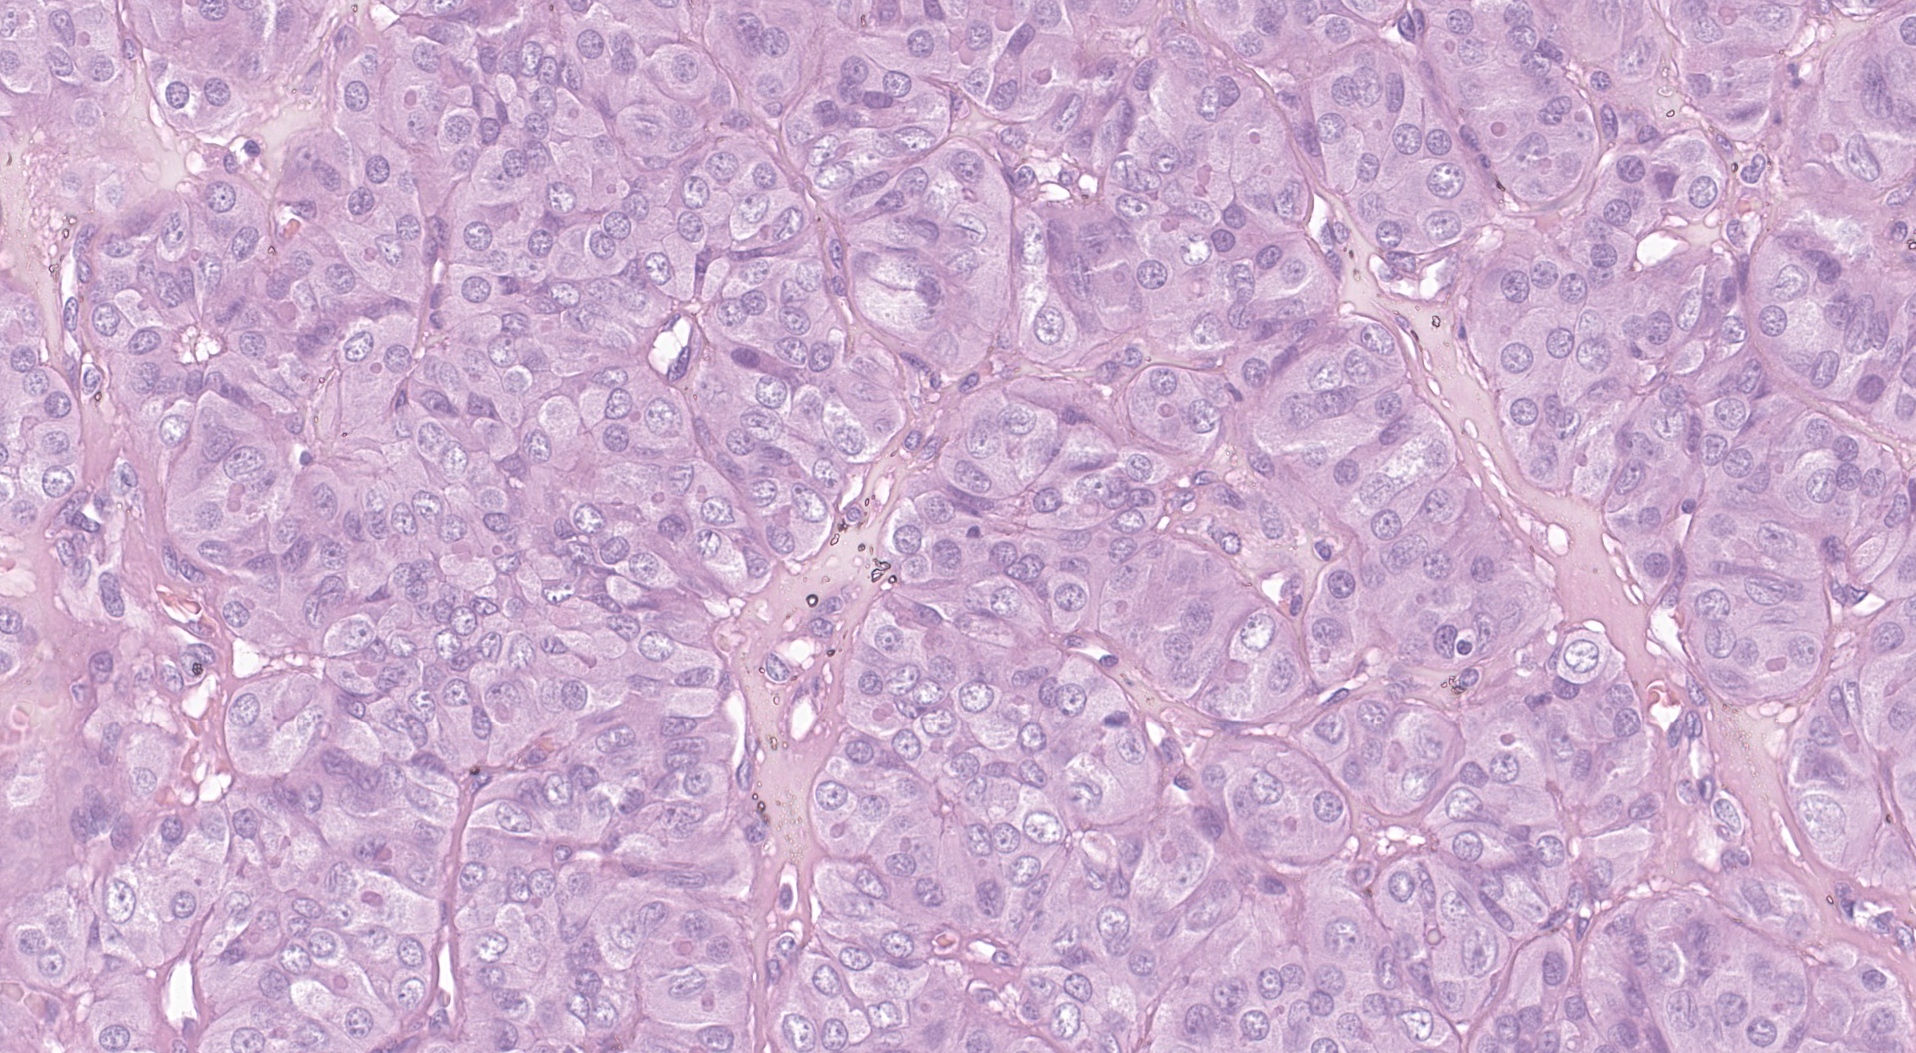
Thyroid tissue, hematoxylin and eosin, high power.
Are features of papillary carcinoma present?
Yes. The findings are consistent with papillary carcinoma of the thyroid.